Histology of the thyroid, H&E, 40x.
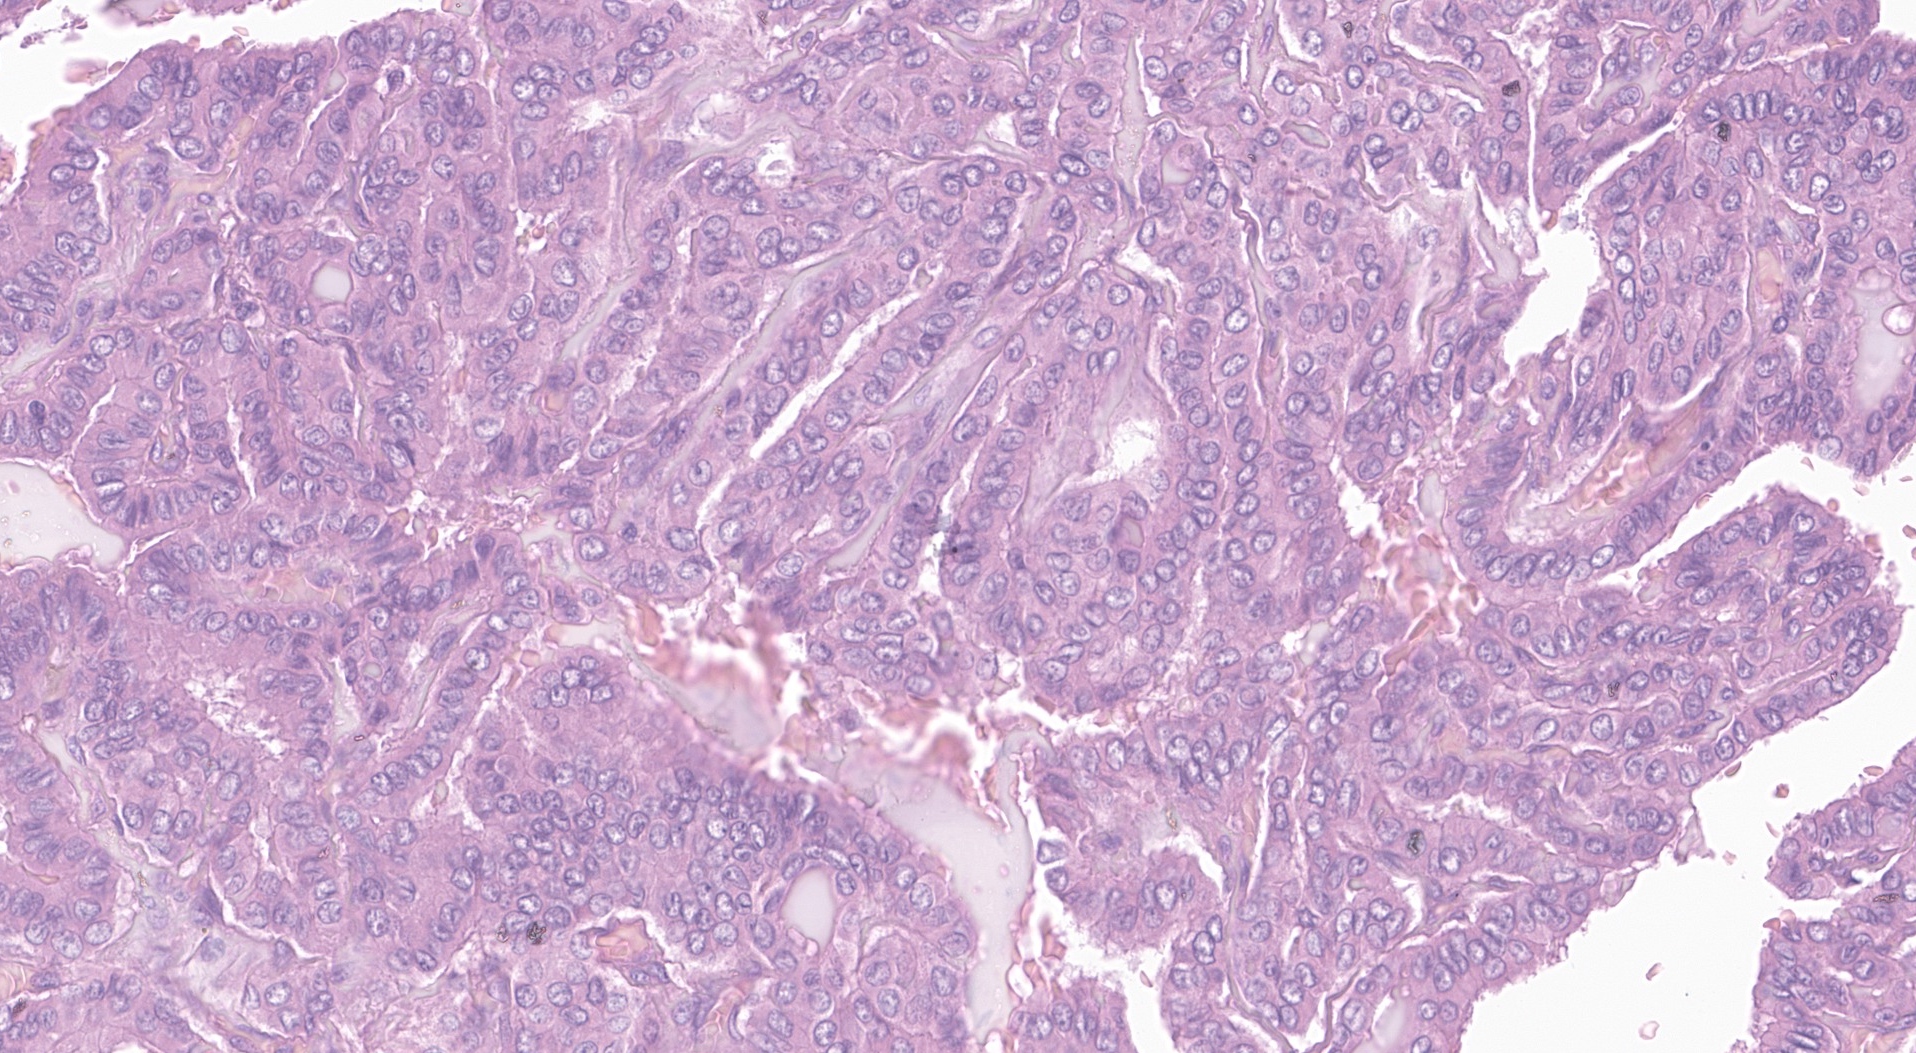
The appearance is that of papillary thyroid carcinoma.